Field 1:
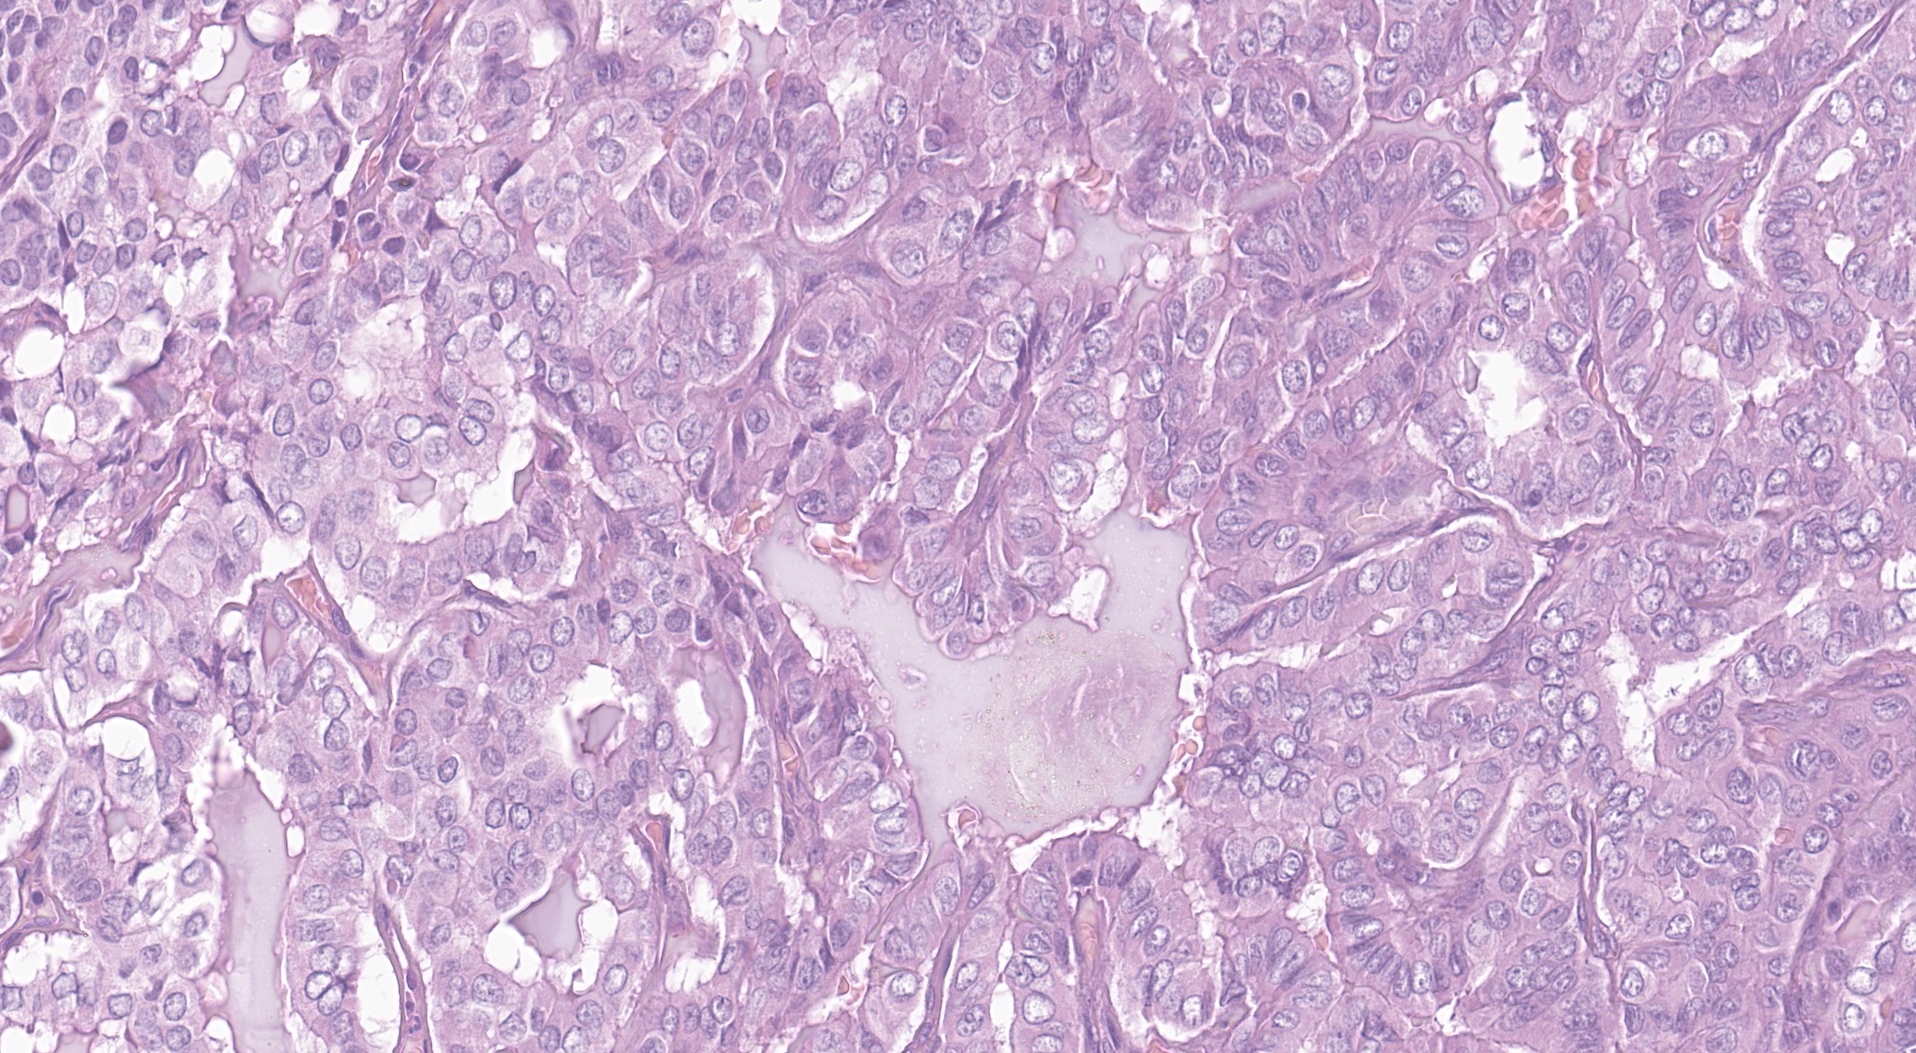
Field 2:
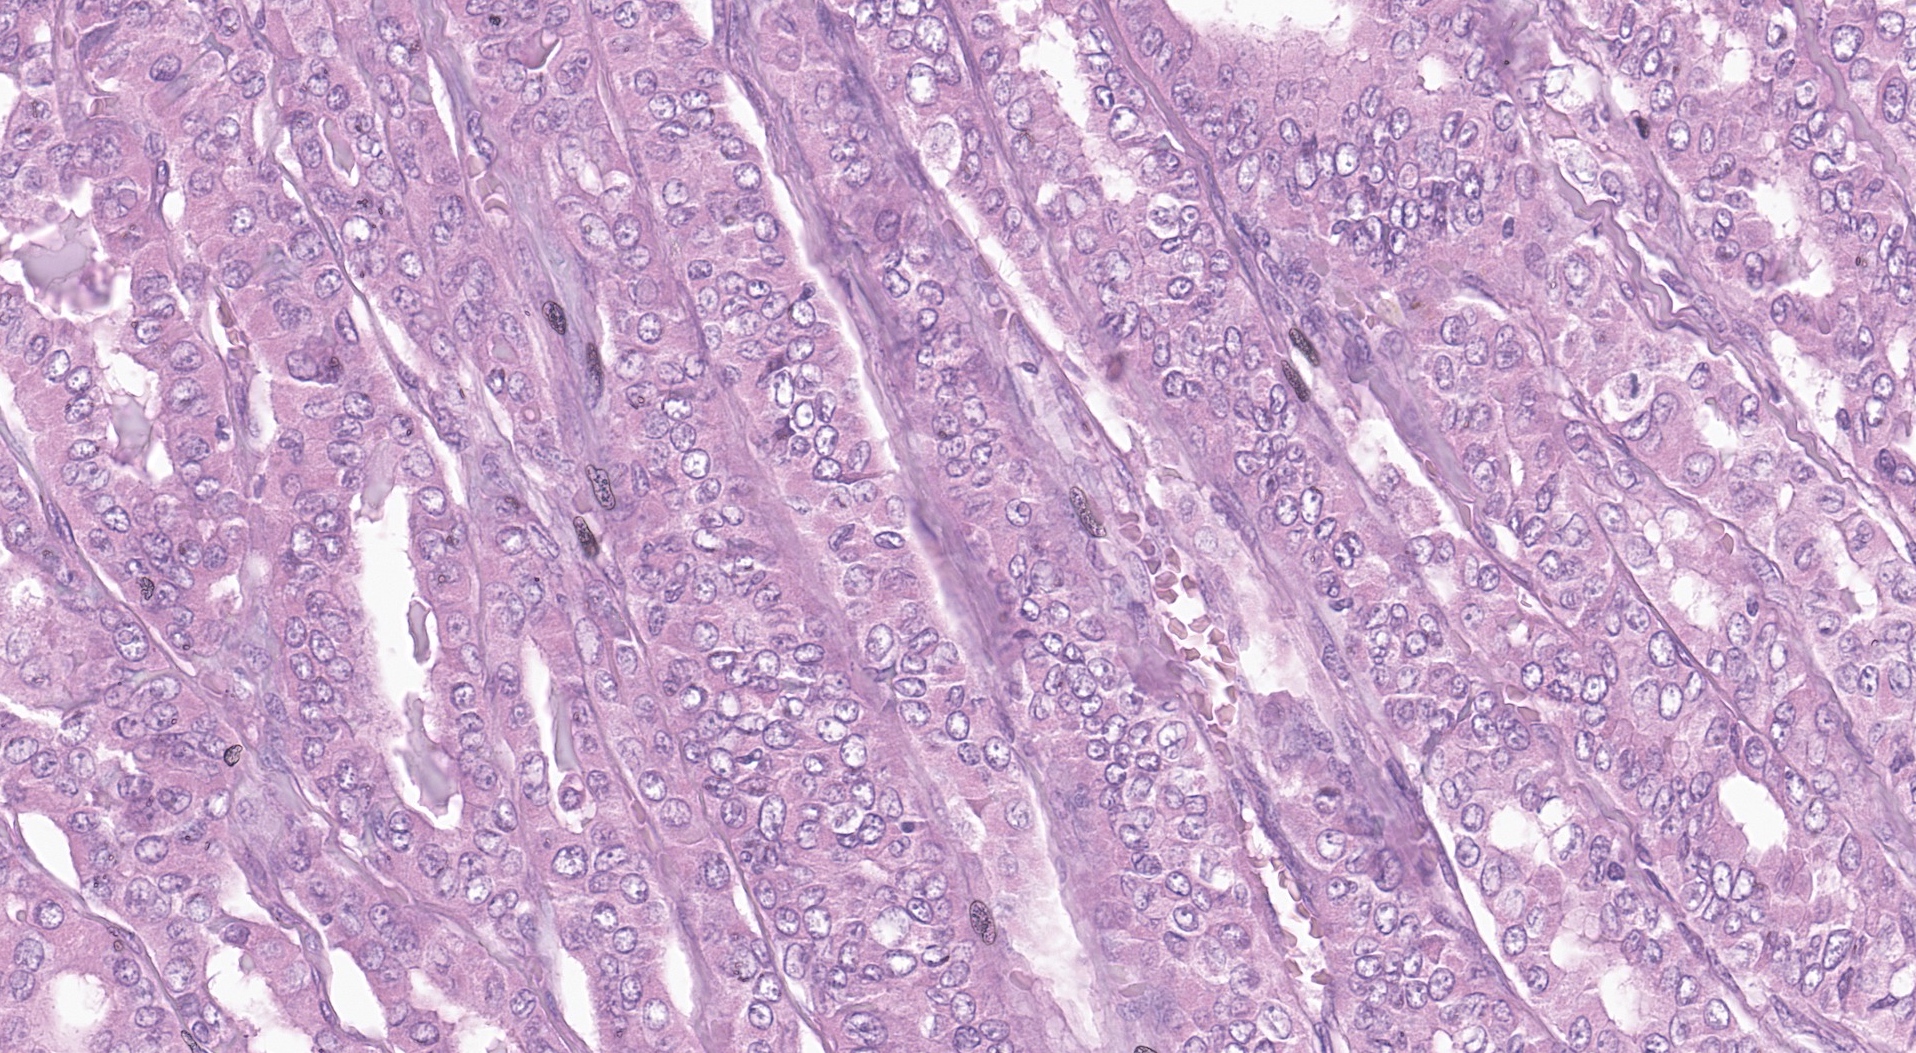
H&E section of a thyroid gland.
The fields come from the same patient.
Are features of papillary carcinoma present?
Yes. The findings are consistent with papillary carcinoma of the thyroid.